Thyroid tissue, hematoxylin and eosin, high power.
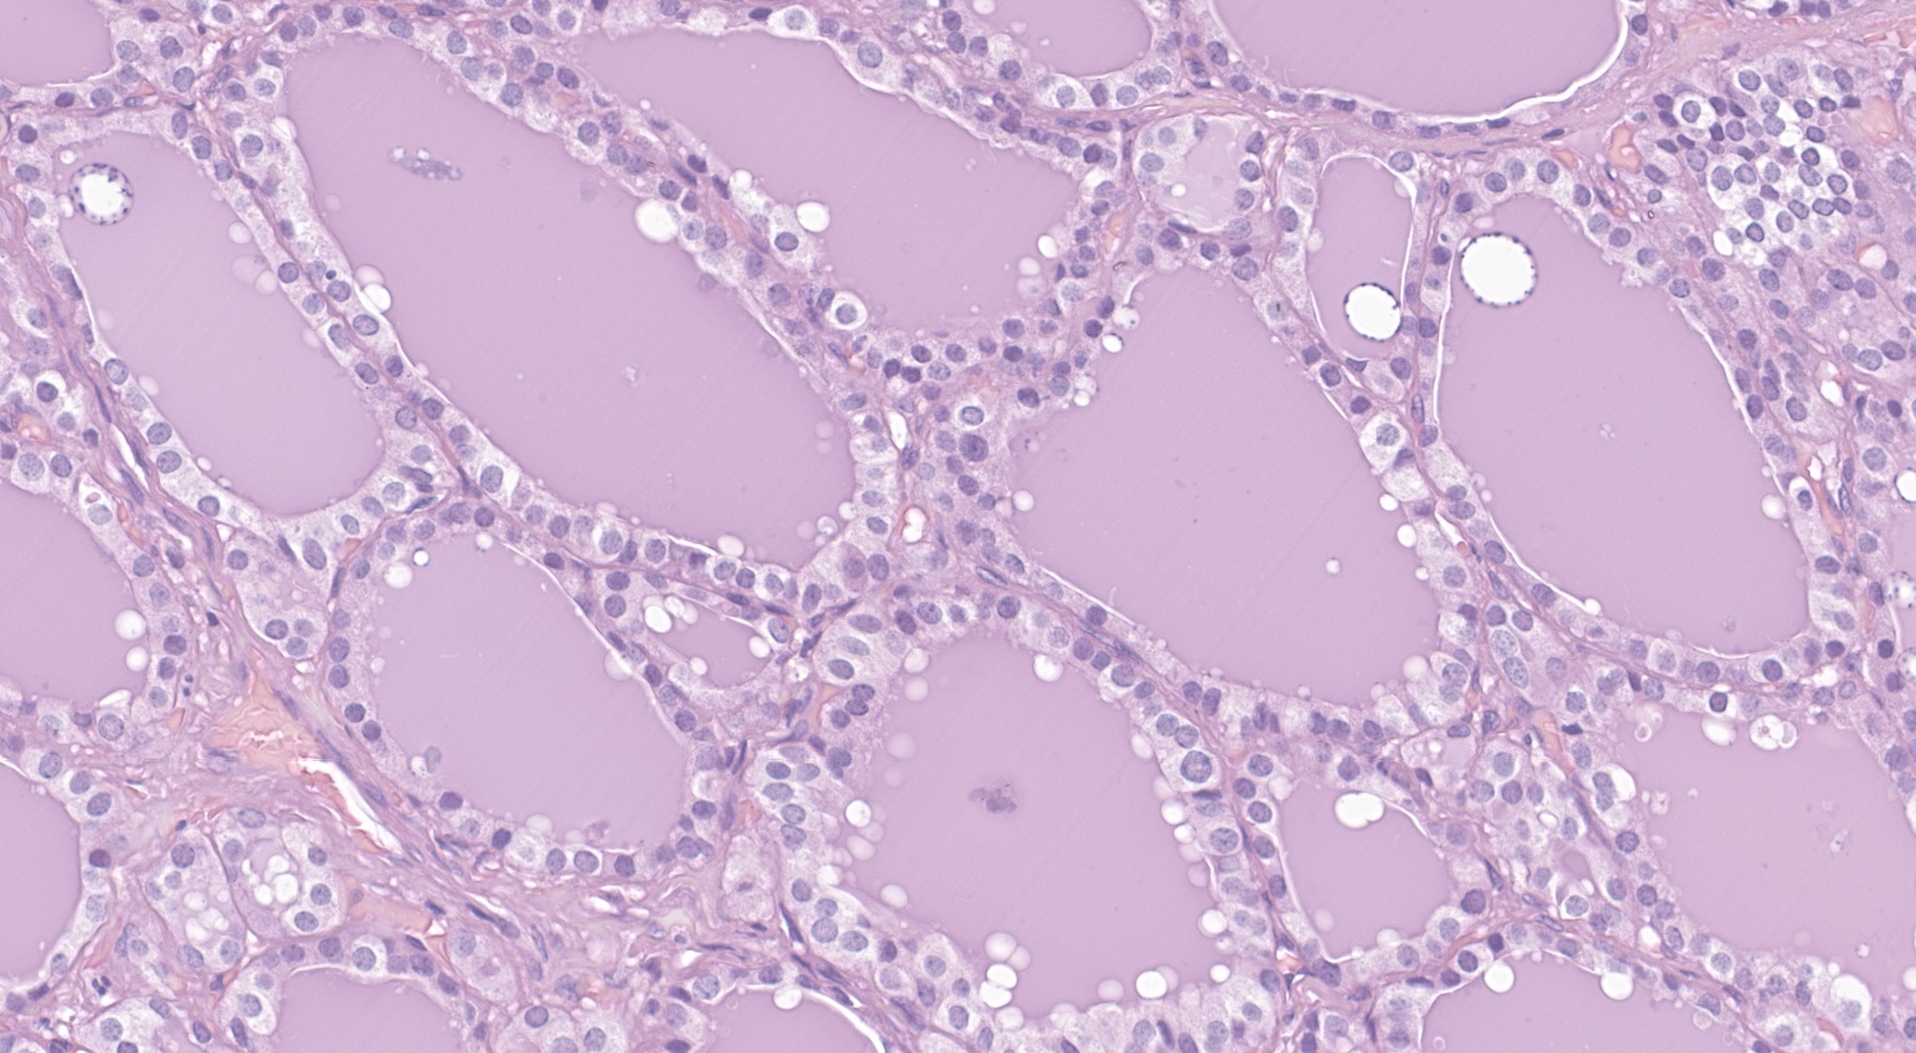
This thyroid tissue does not look like papillary carcinoma.